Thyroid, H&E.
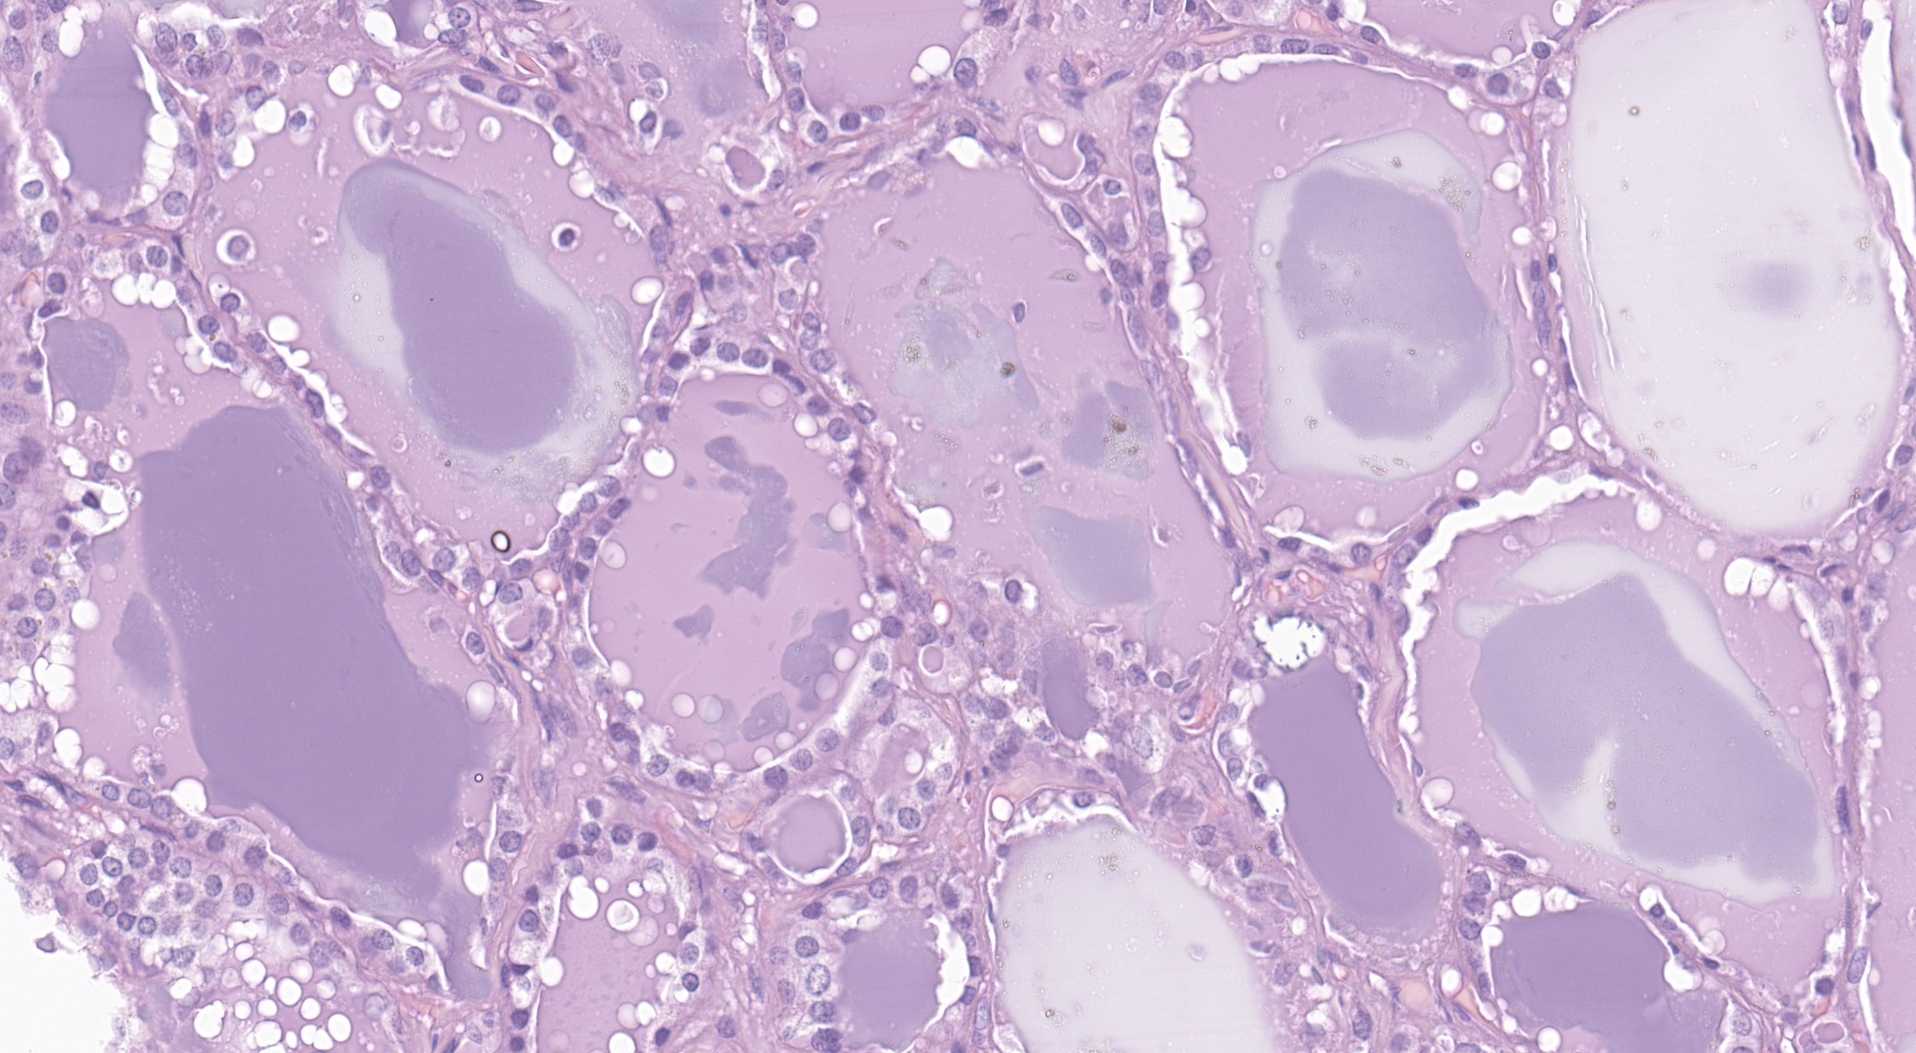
There are no features of papillary thyroid carcinoma.